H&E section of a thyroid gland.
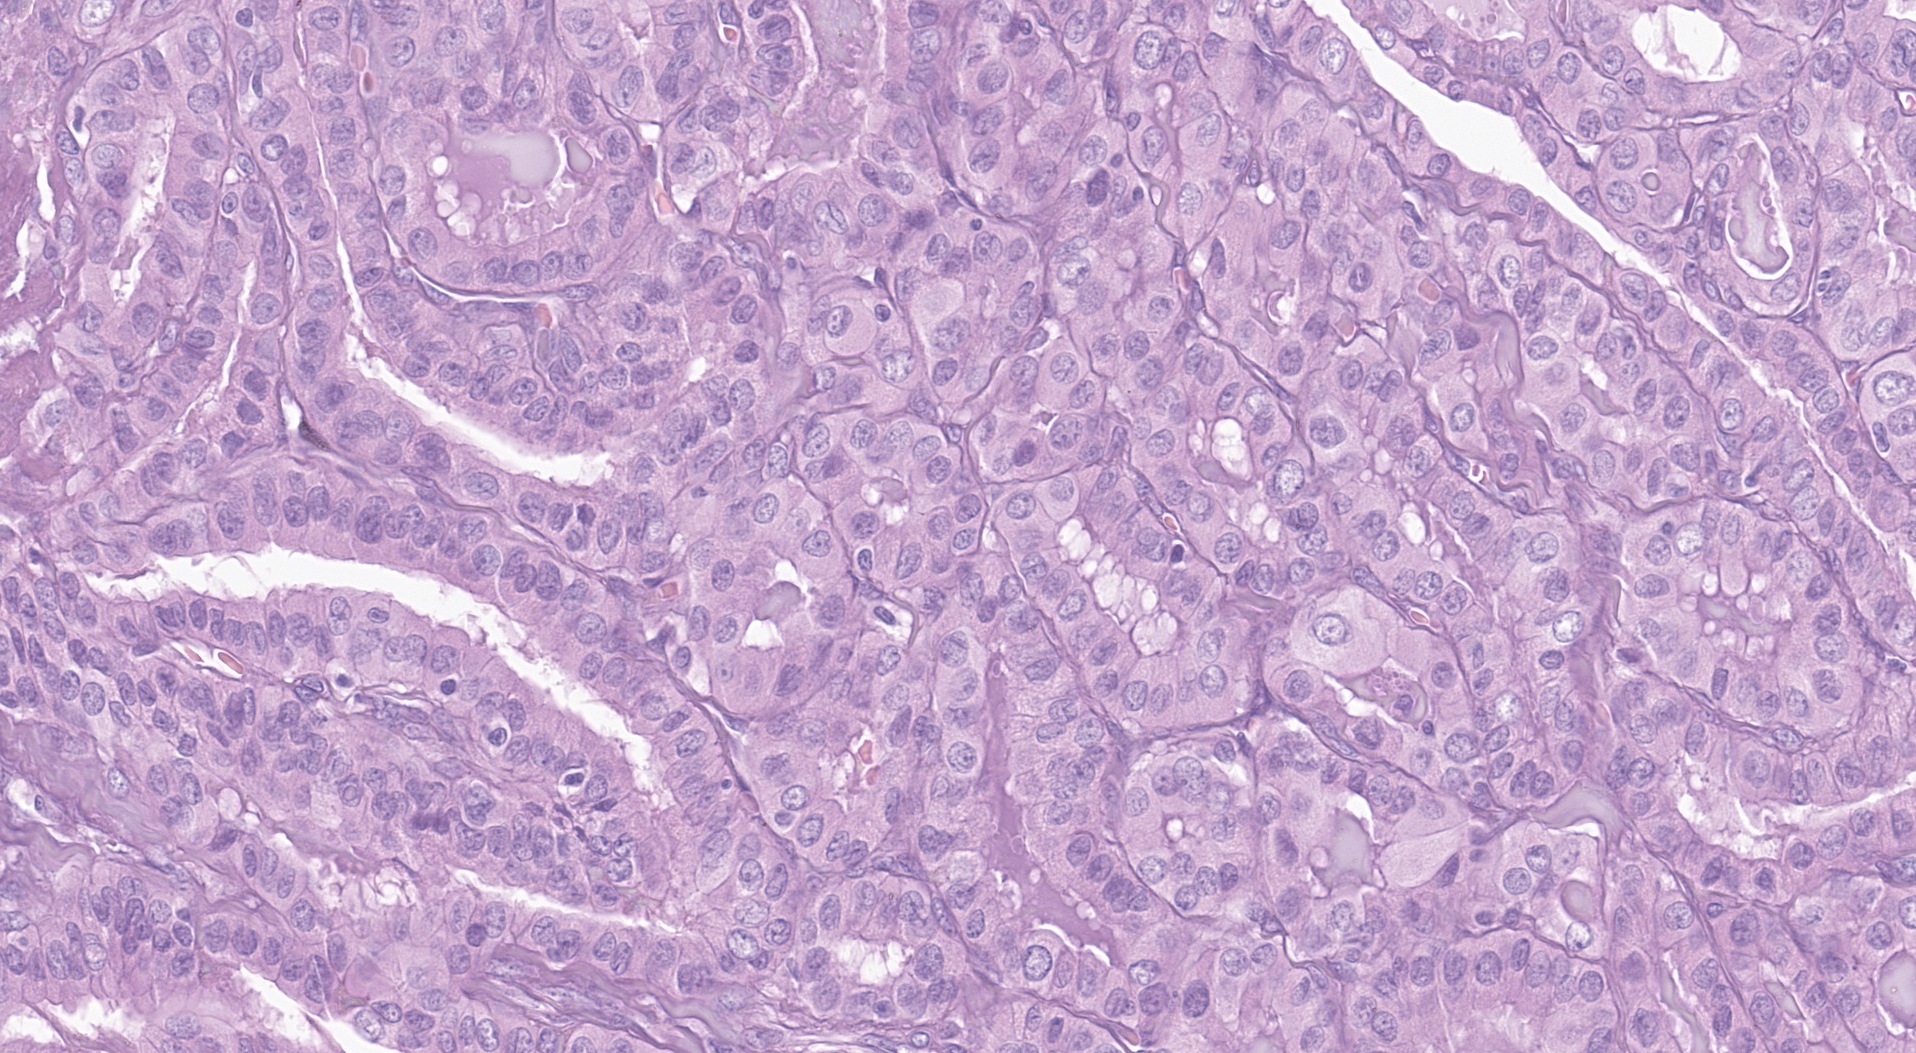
The findings are consistent with papillary carcinoma of the thyroid.